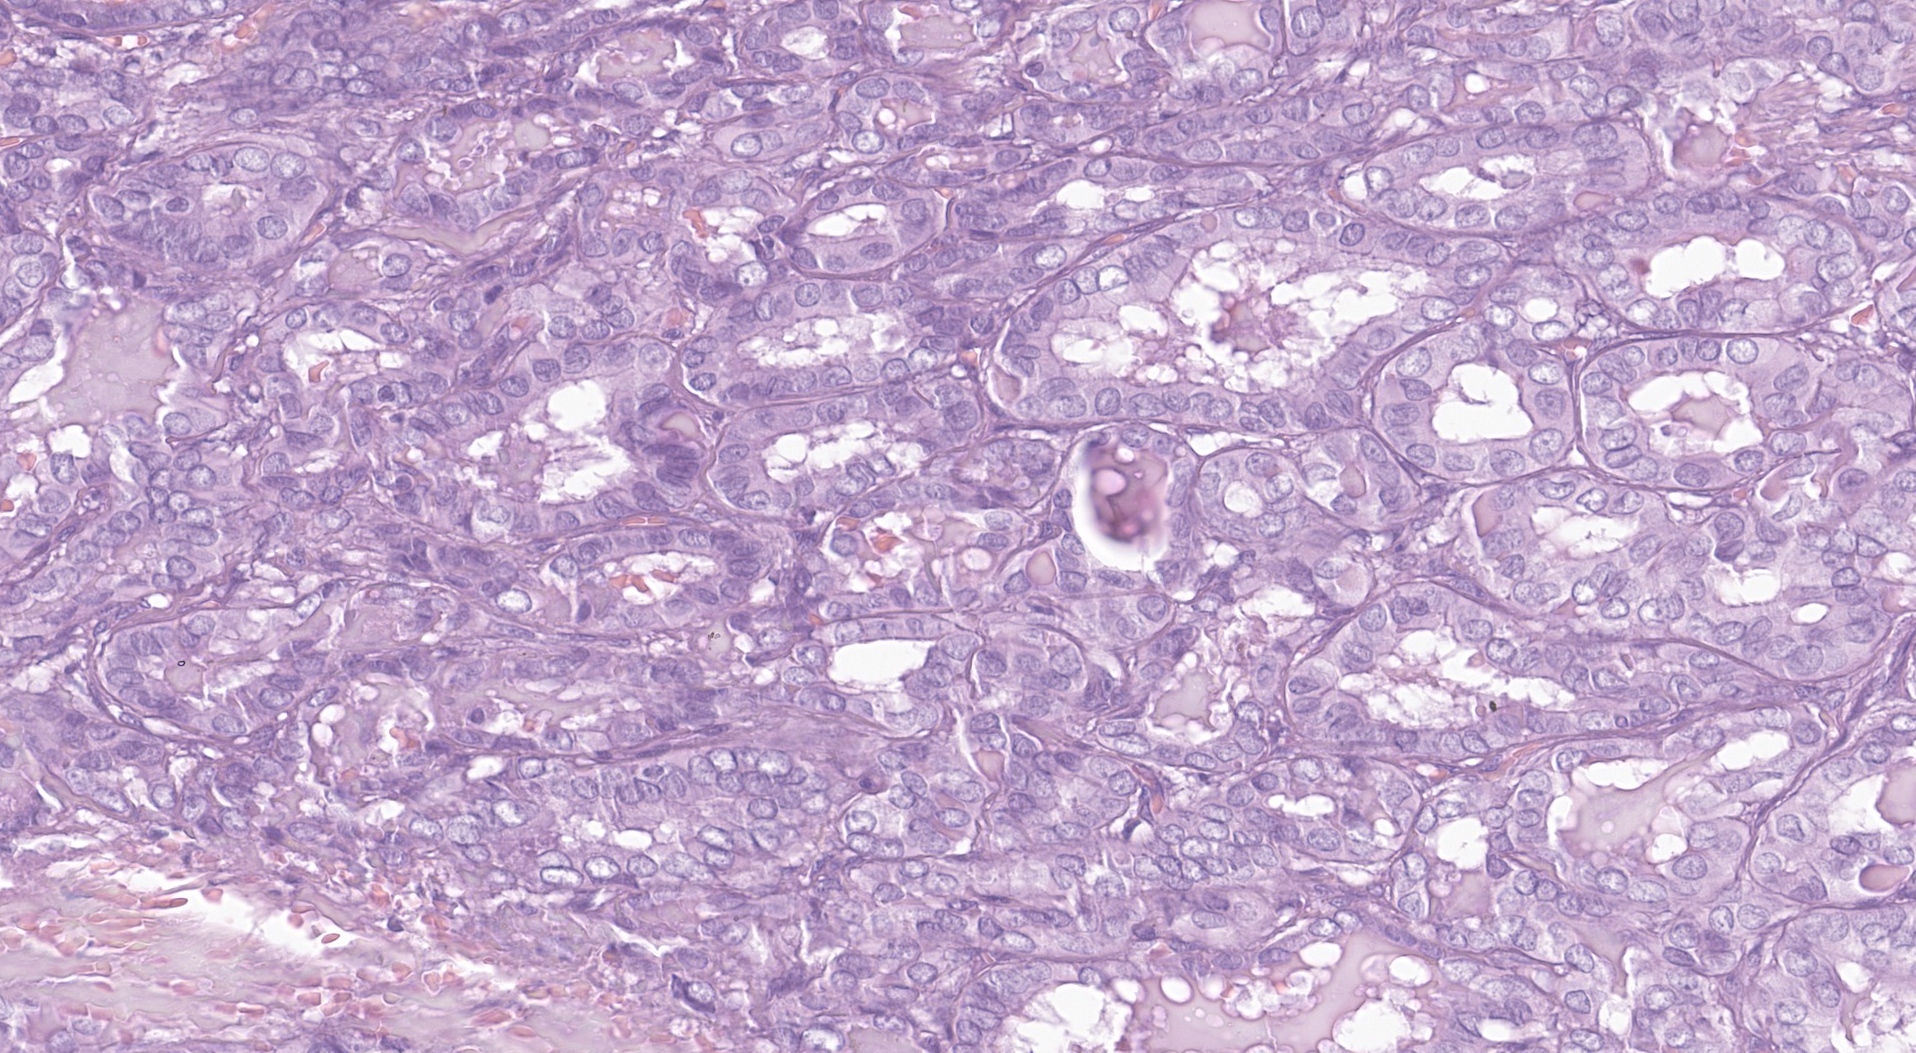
Thyroid, H&E.
The findings are consistent with papillary carcinoma of the thyroid.